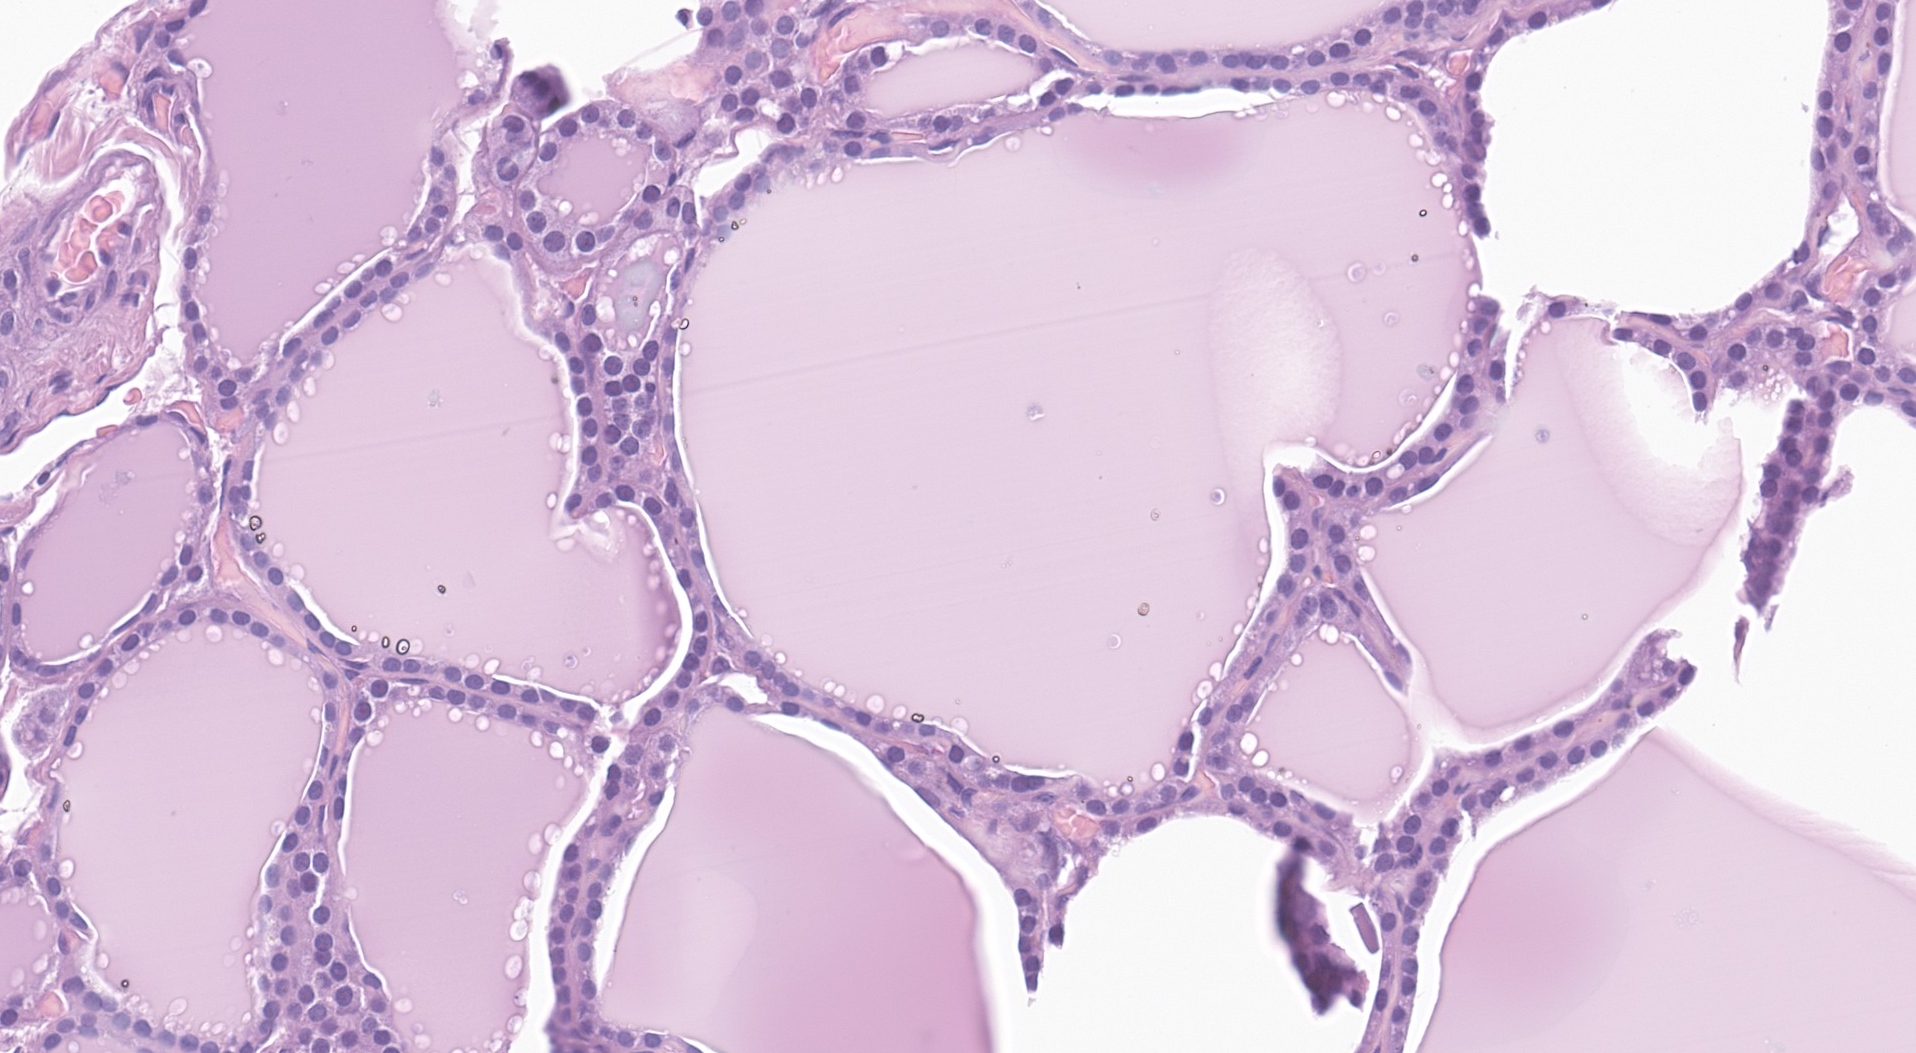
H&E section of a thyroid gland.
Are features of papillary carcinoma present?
No. This thyroid tissue does not look like papillary carcinoma.